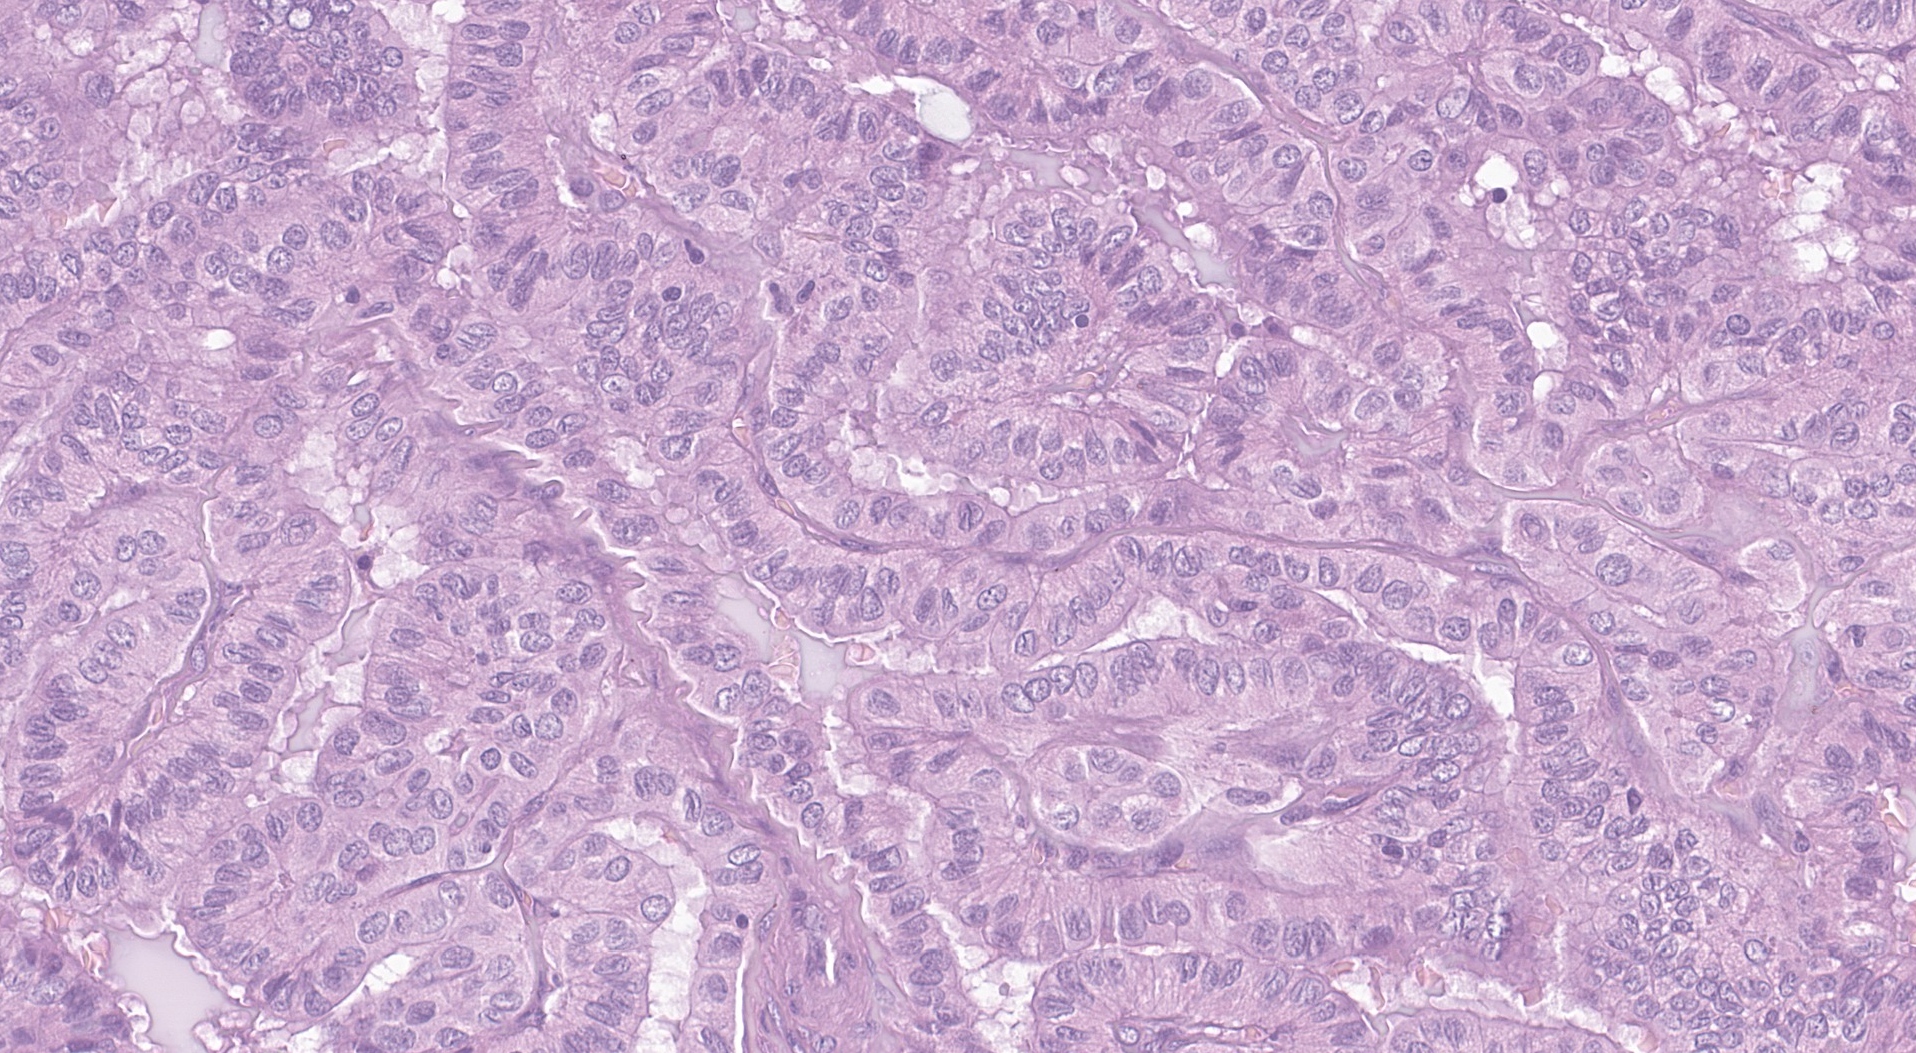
Histology of the thyroid, H&E, 40x.
Findings: consistent with papillary carcinoma.